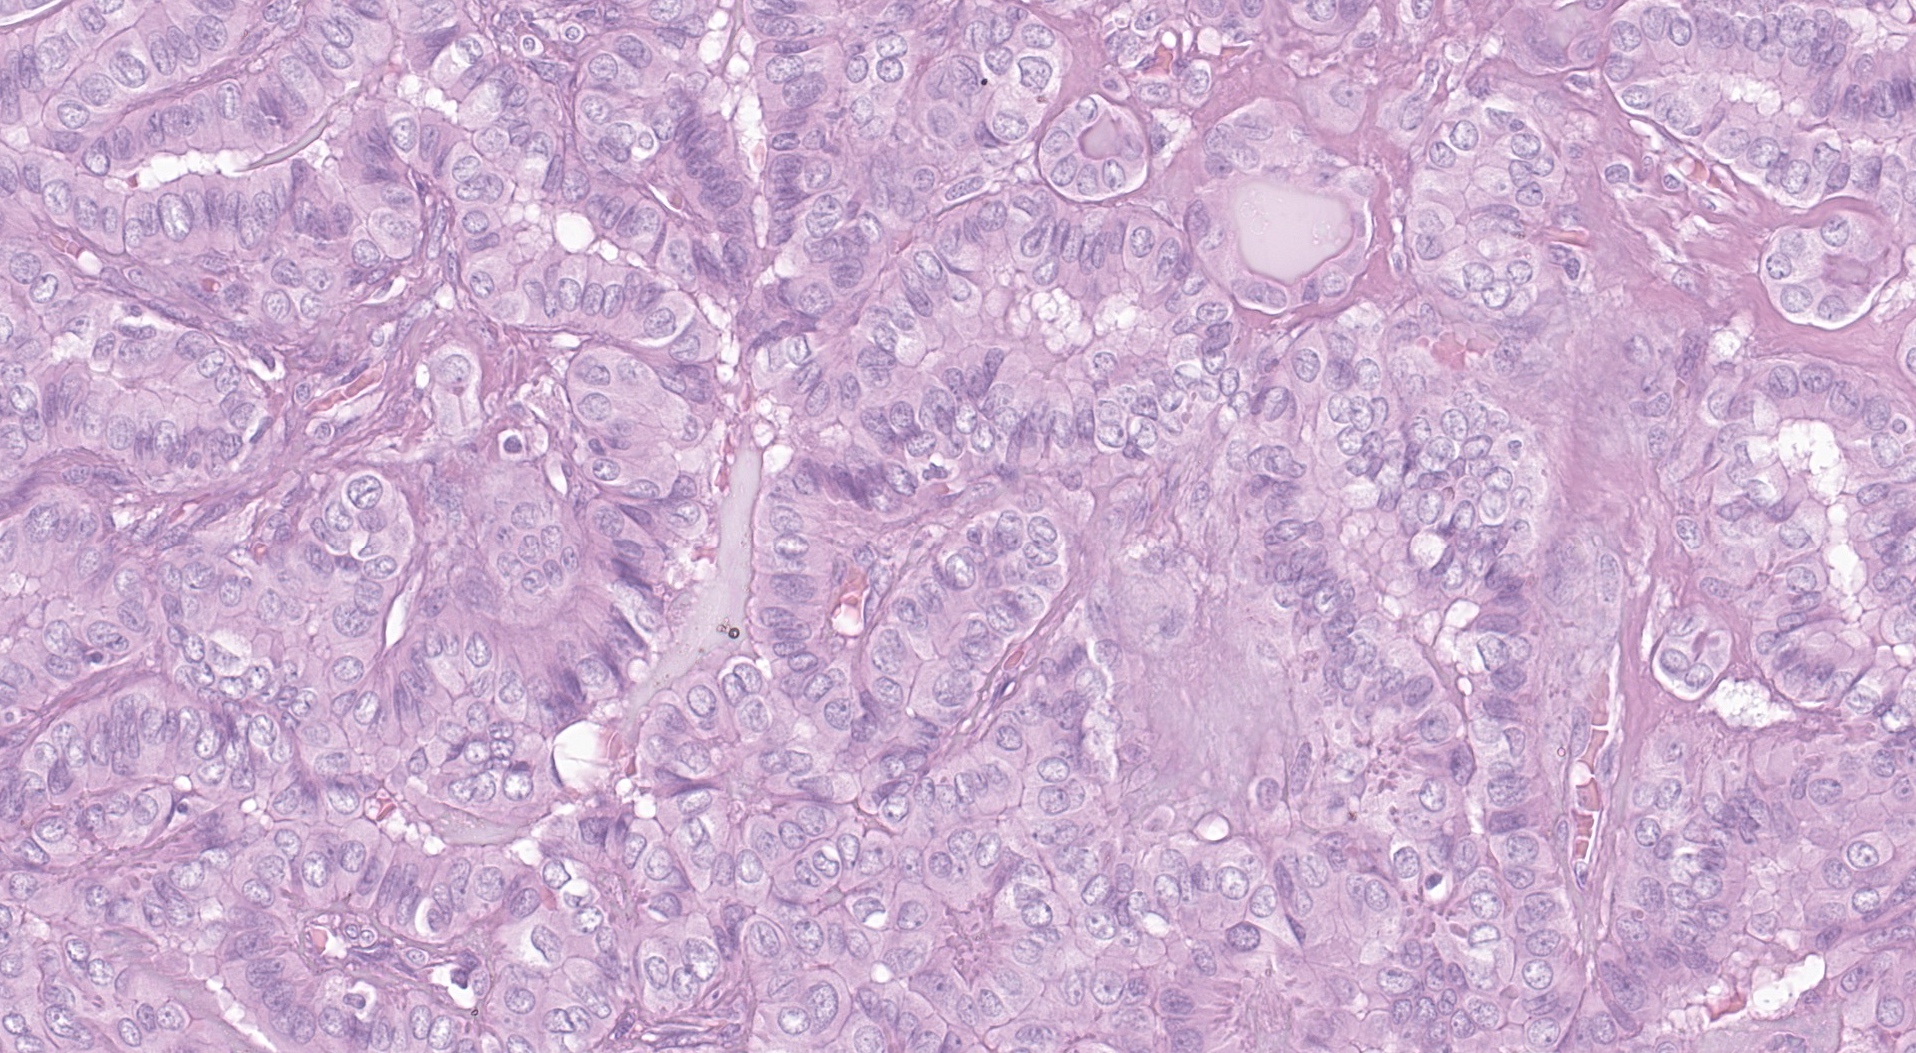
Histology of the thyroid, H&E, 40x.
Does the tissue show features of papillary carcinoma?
Yes. The findings are consistent with papillary carcinoma of the thyroid.